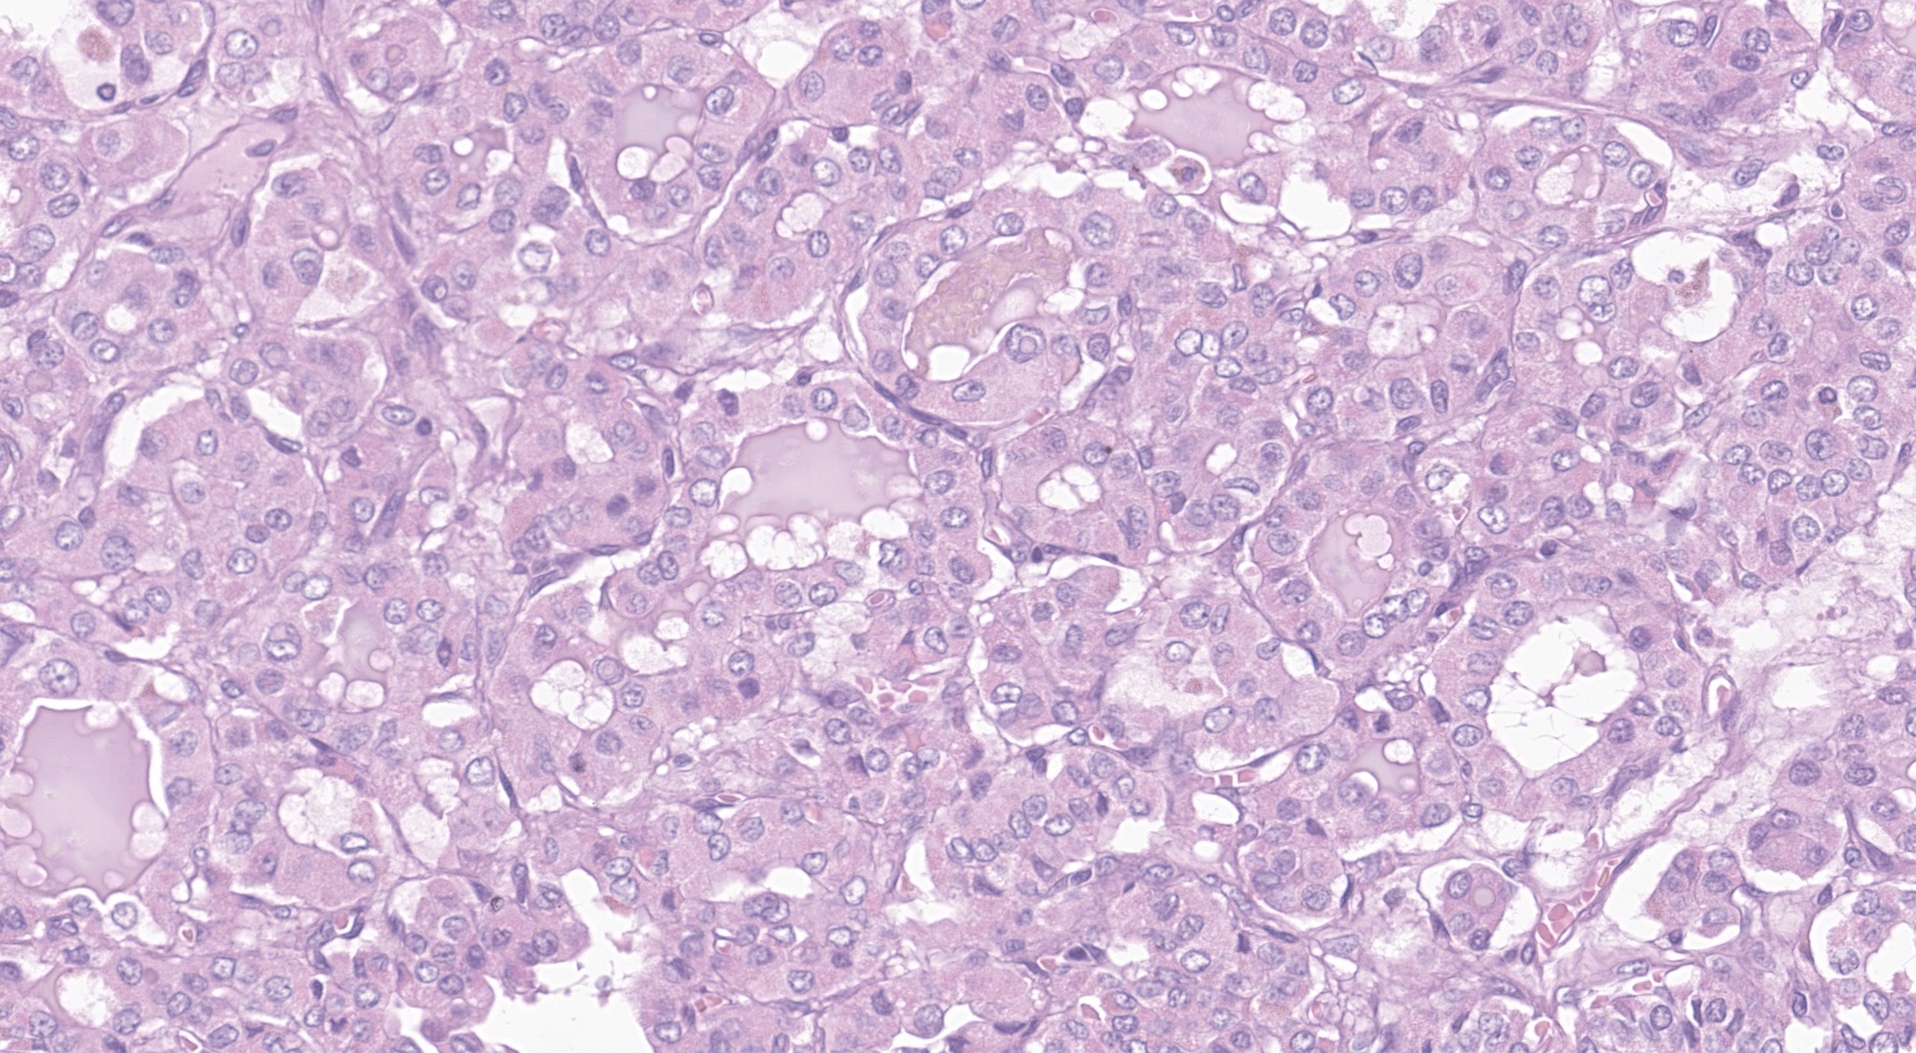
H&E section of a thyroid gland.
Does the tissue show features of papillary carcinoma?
Yes. The appearance is that of papillary thyroid carcinoma.